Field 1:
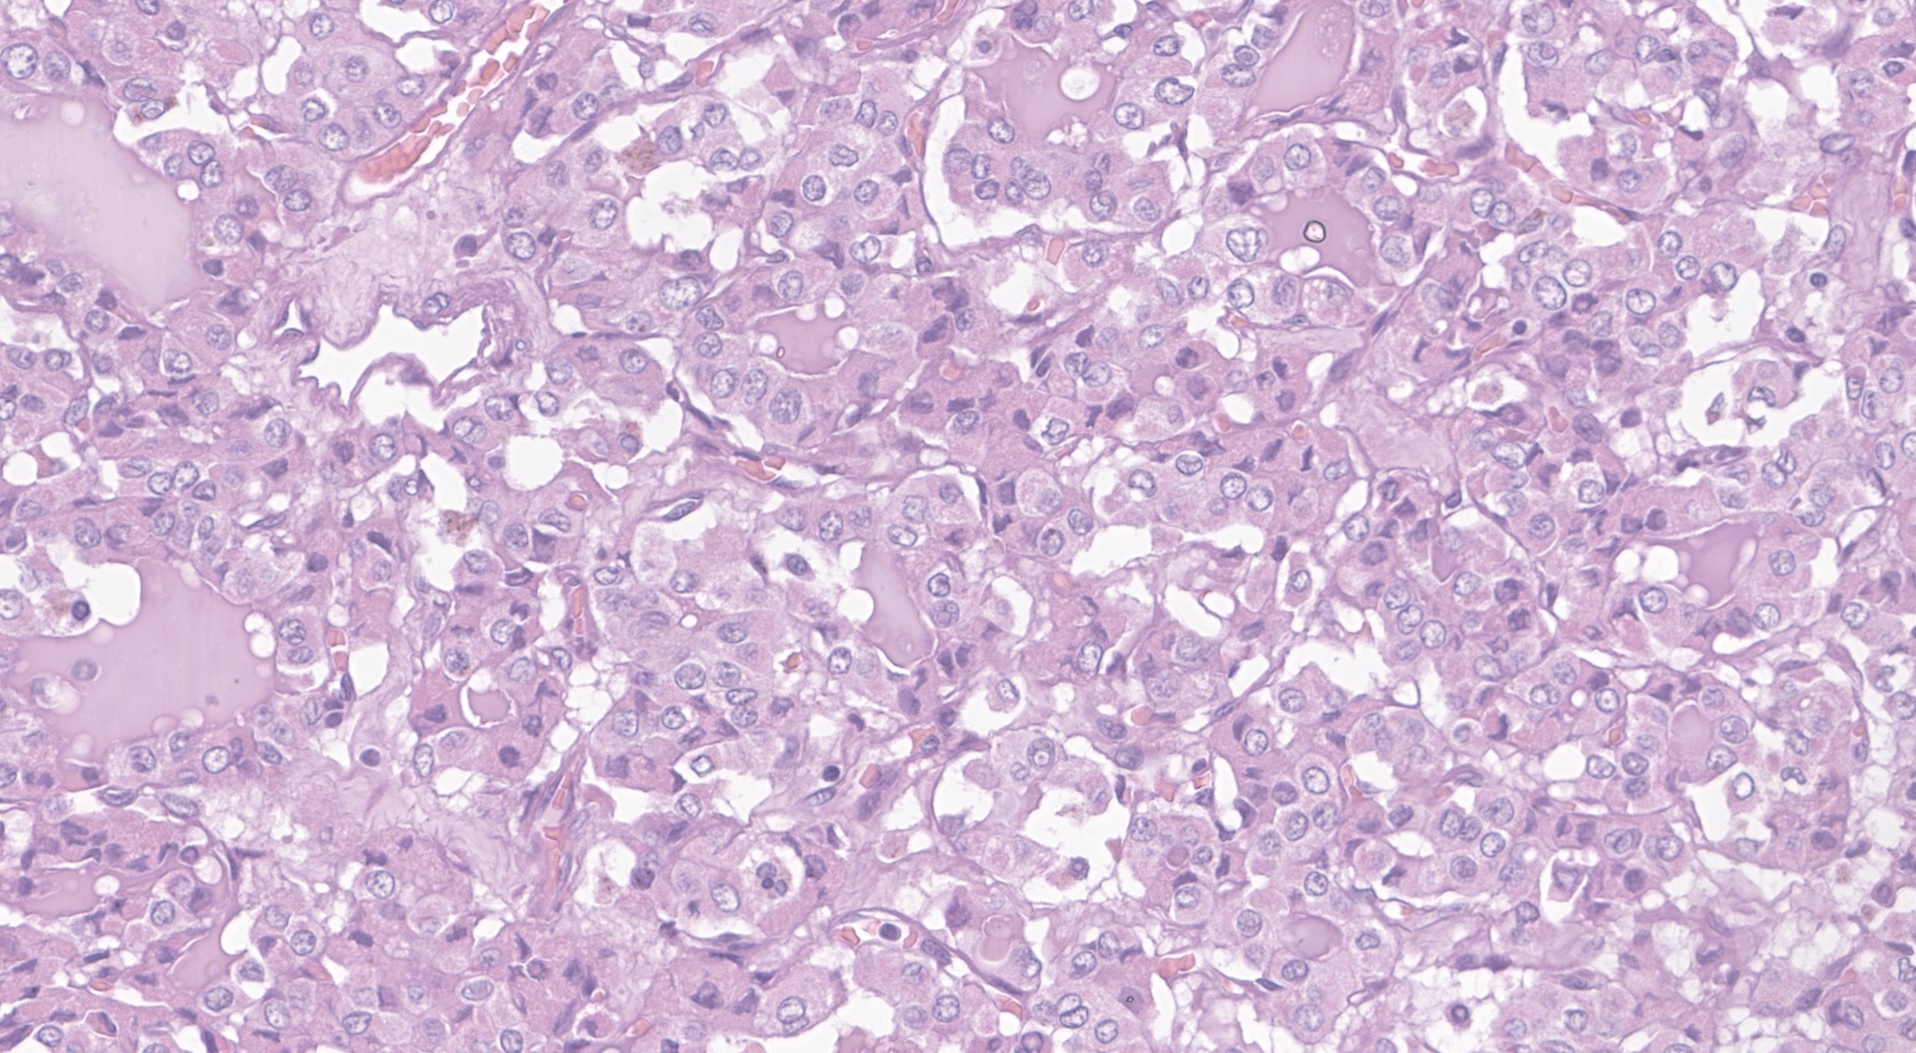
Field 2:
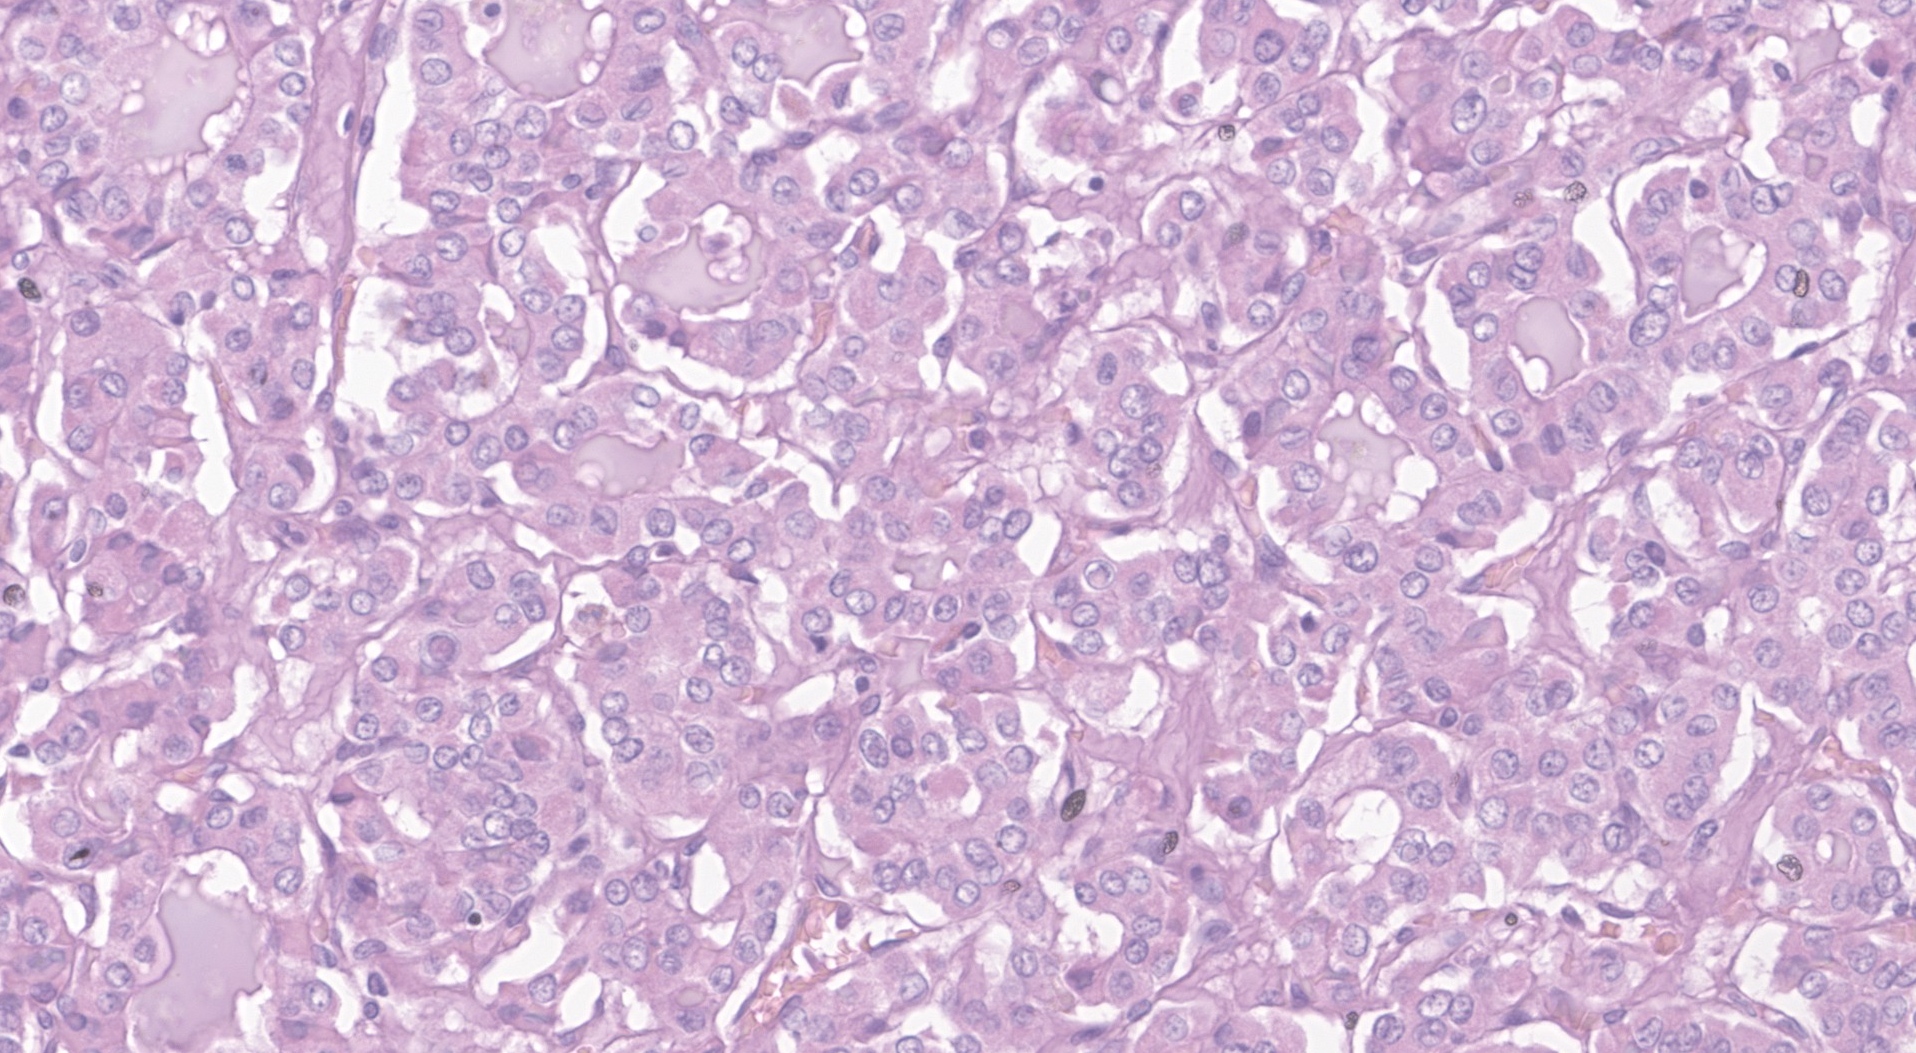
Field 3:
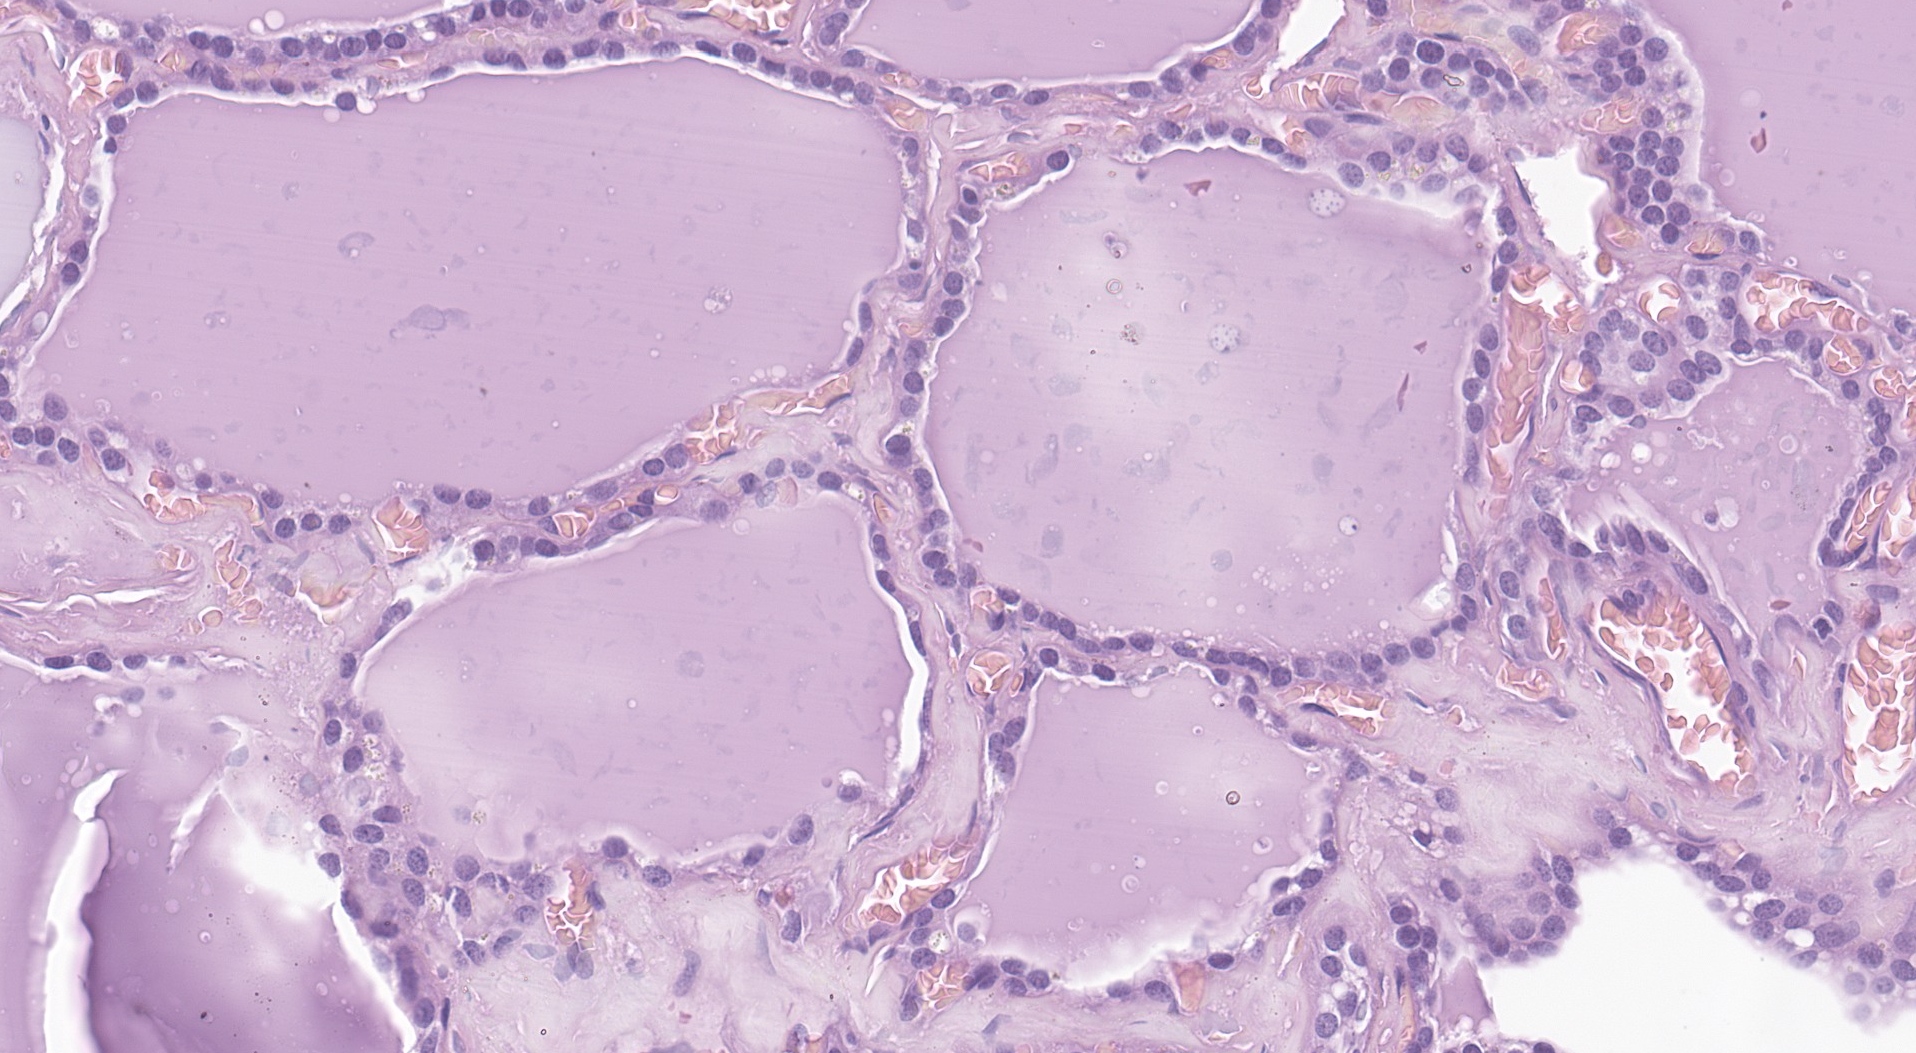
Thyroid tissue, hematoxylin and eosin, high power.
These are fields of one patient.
Field 1: features of papillary thyroid carcinoma.
Field 2: features of papillary thyroid carcinoma.
Field 3: no features of papillary thyroid carcinoma.